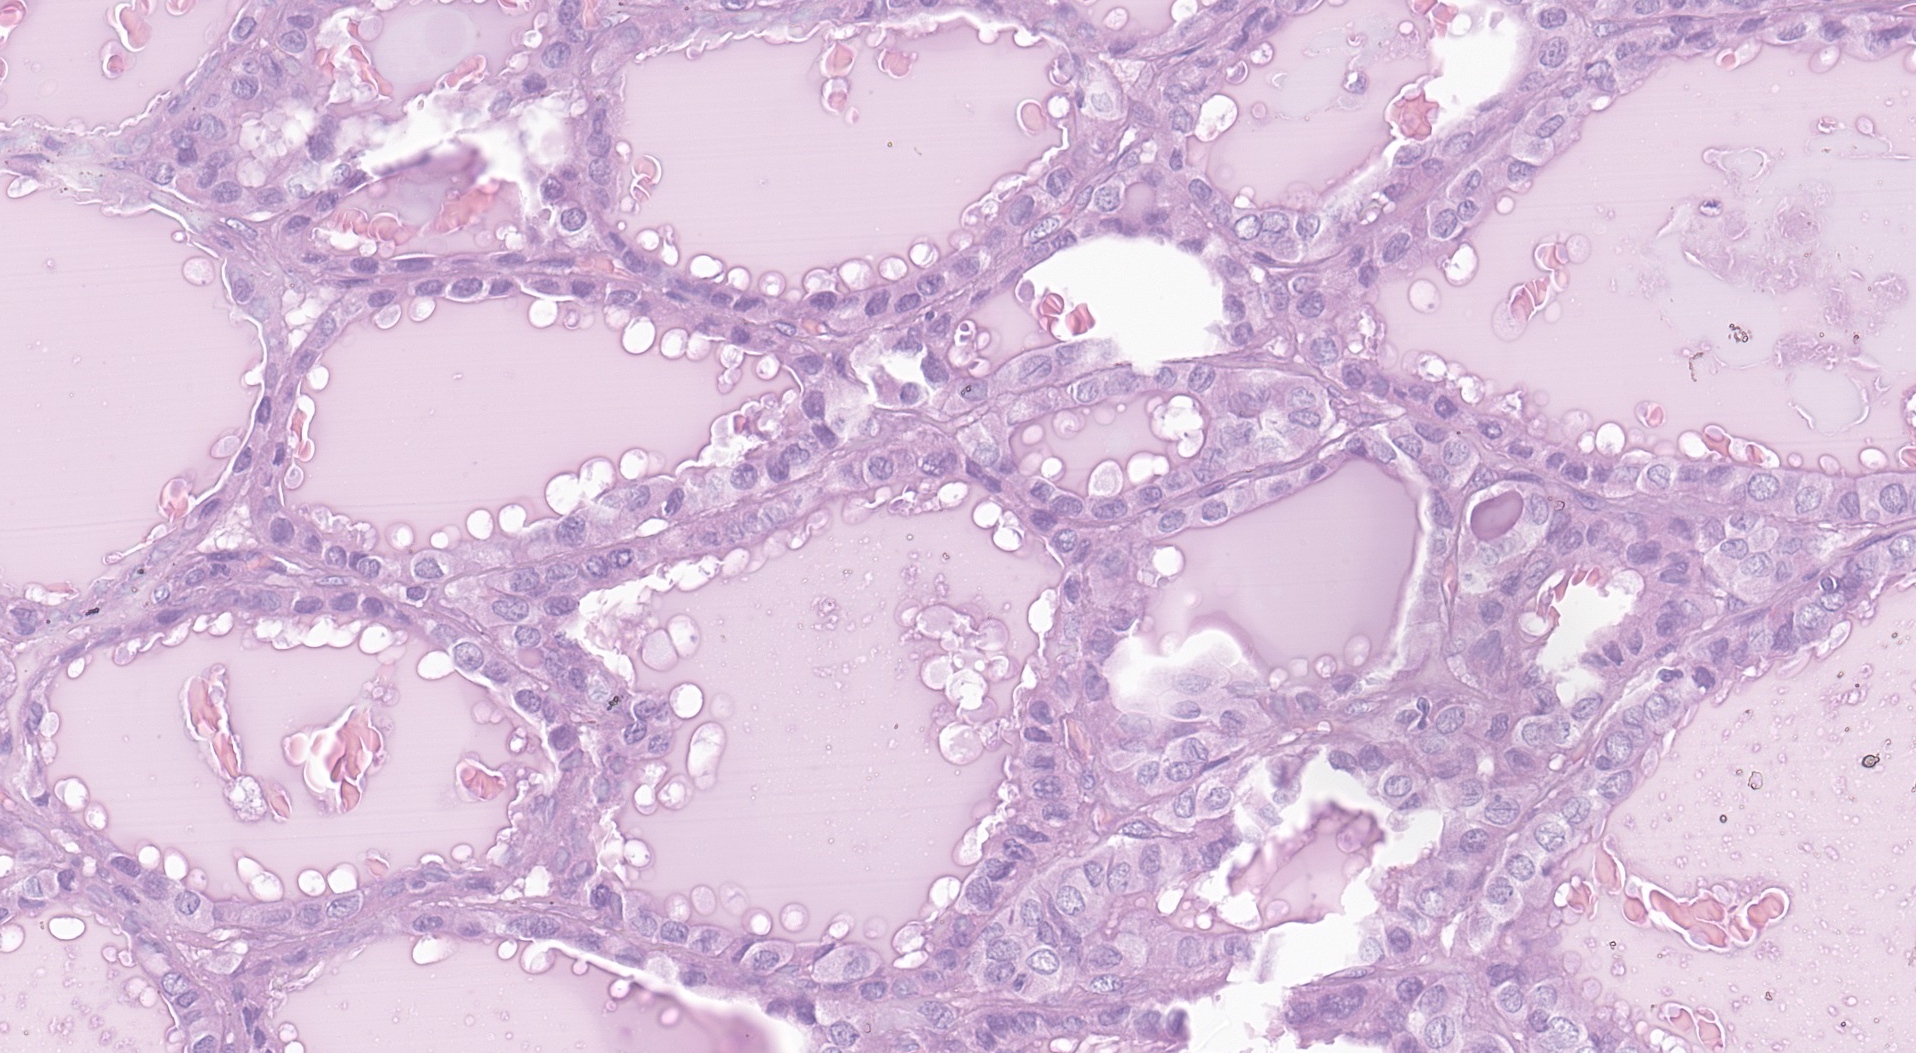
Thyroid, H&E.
Microscopy: features of papillary thyroid carcinoma (PTC).